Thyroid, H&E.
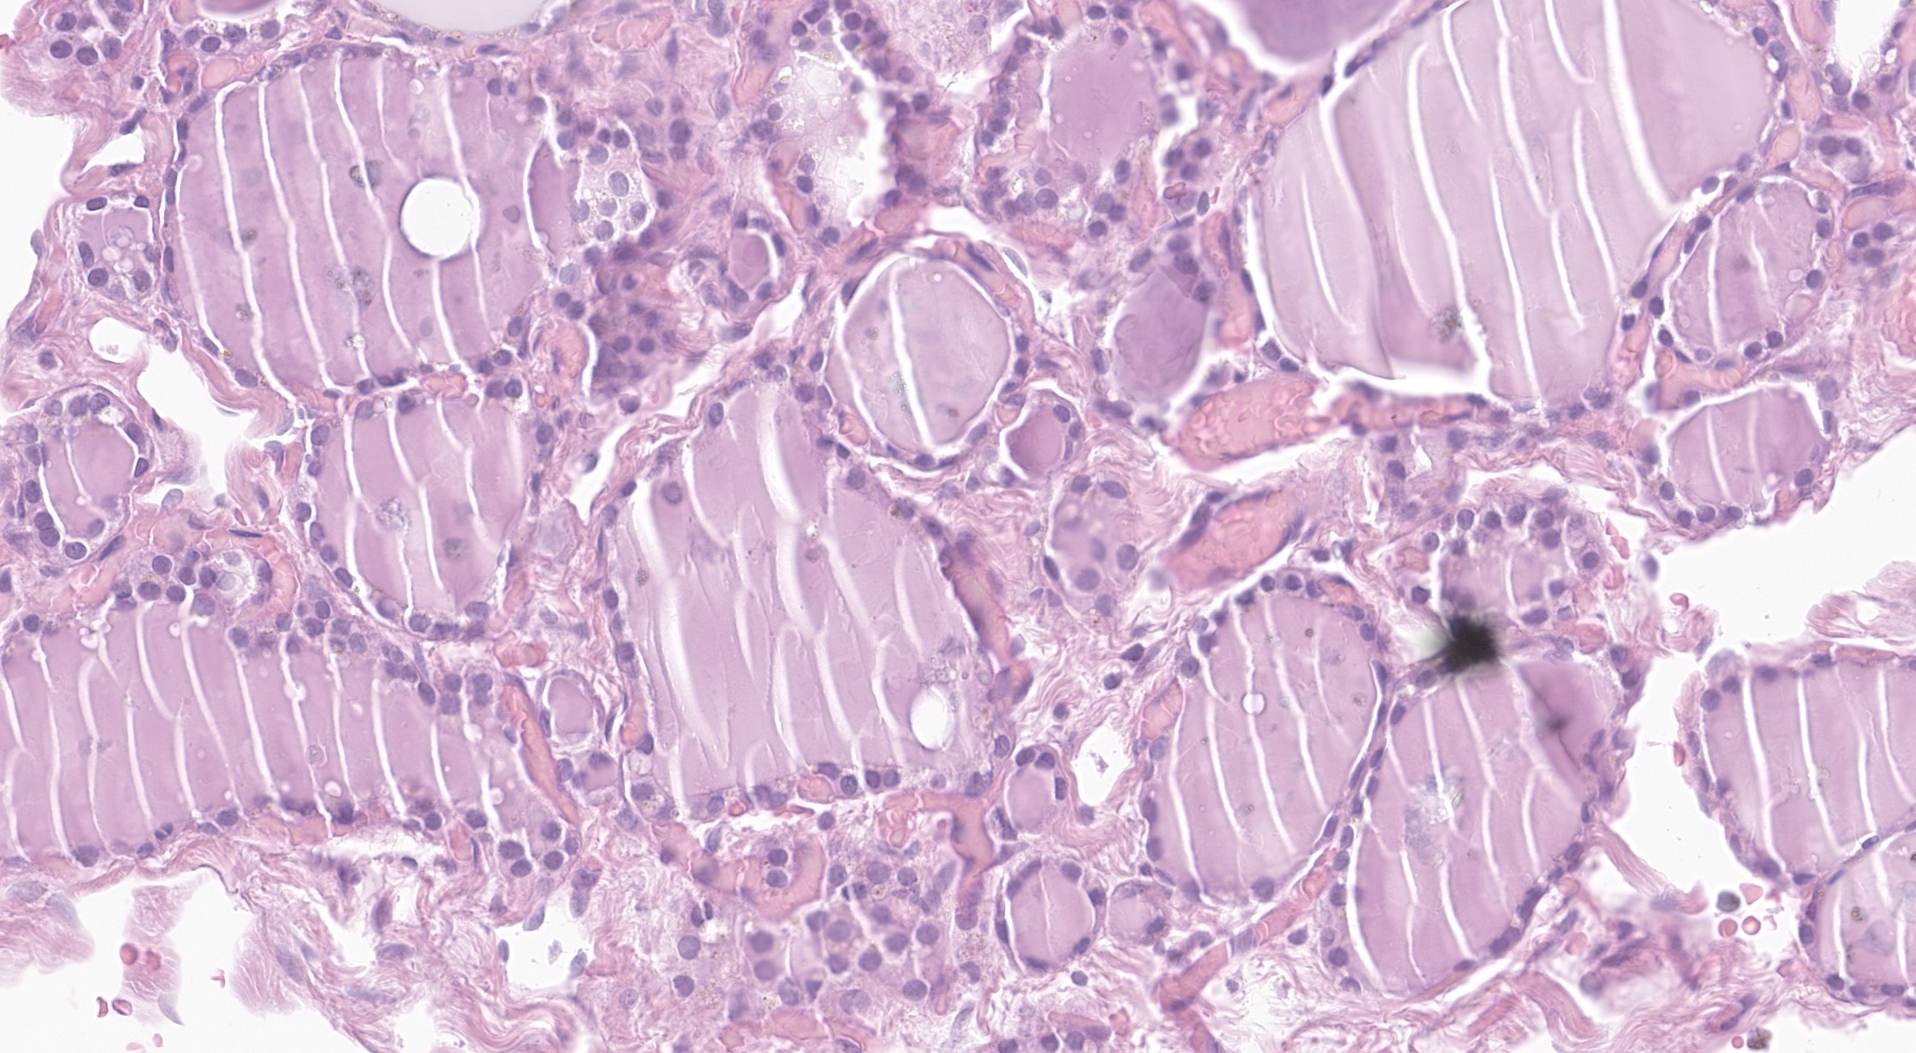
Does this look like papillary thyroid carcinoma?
No. Features of papillary thyroid carcinoma are not seen.